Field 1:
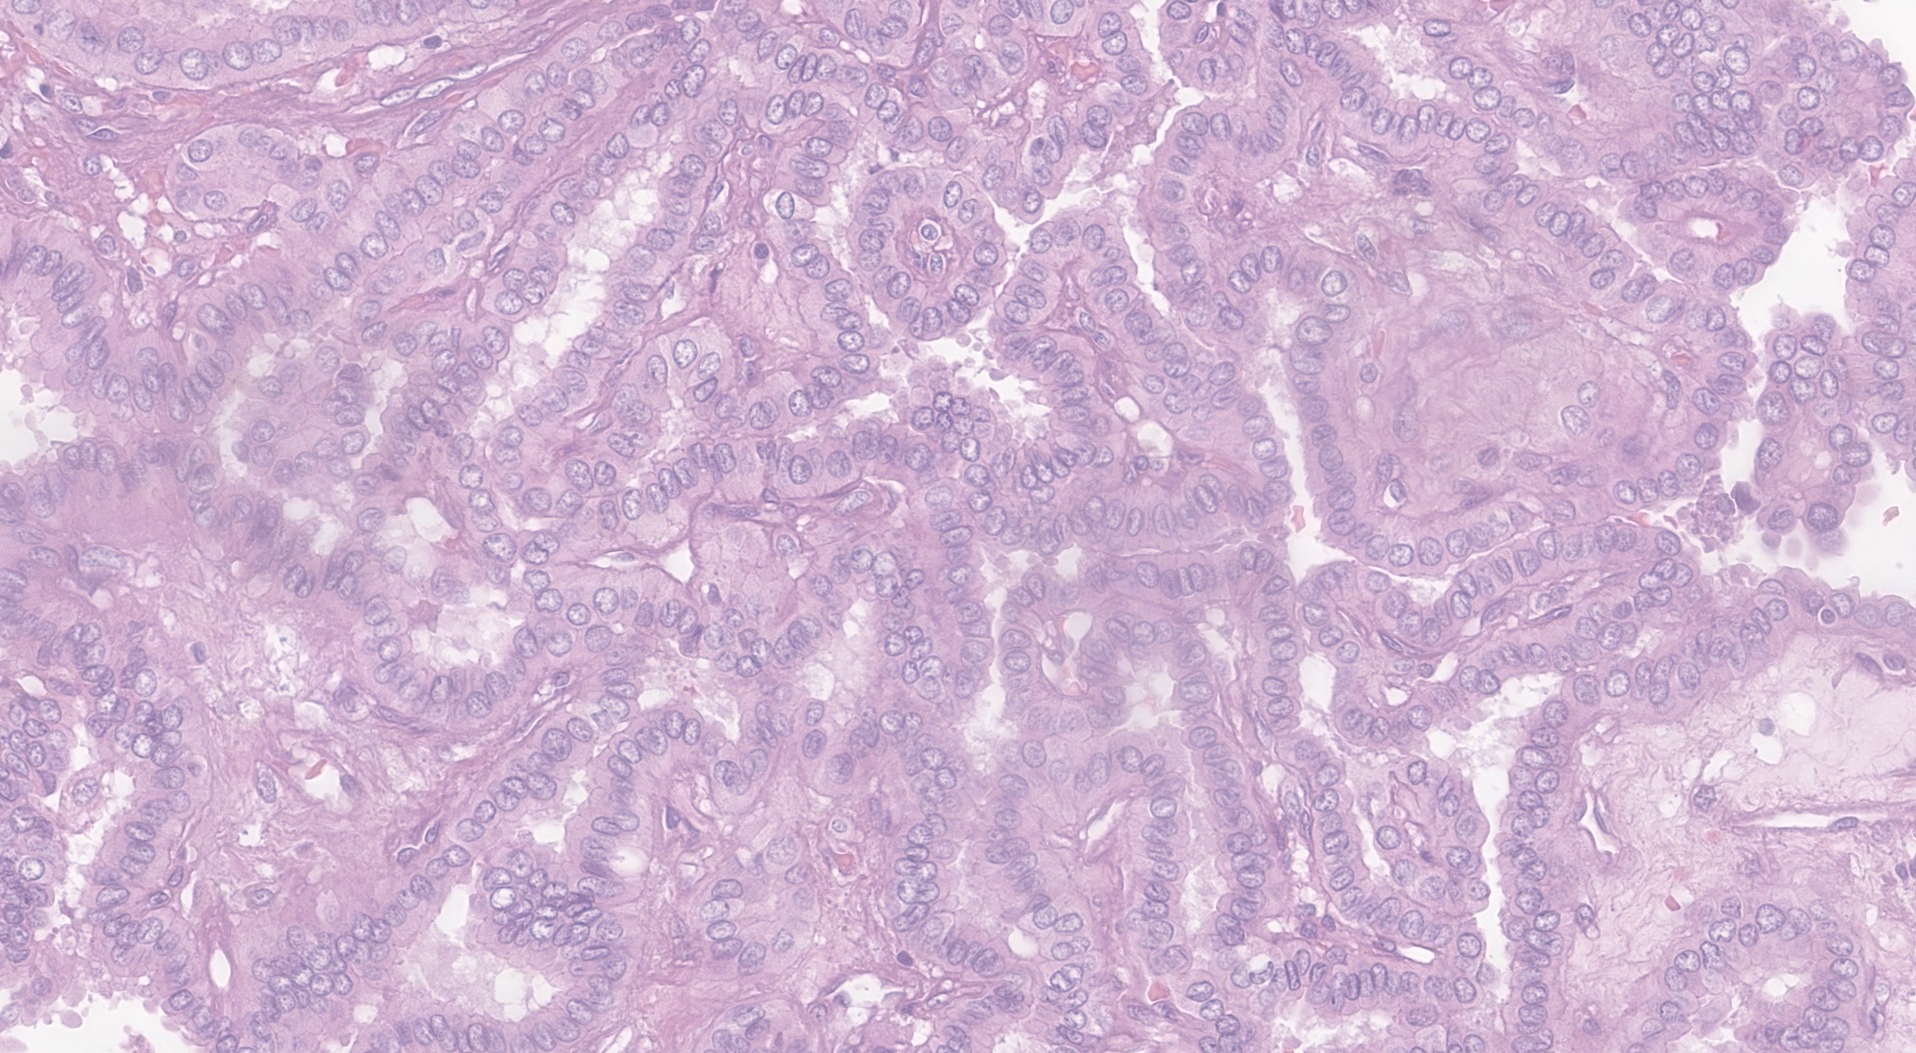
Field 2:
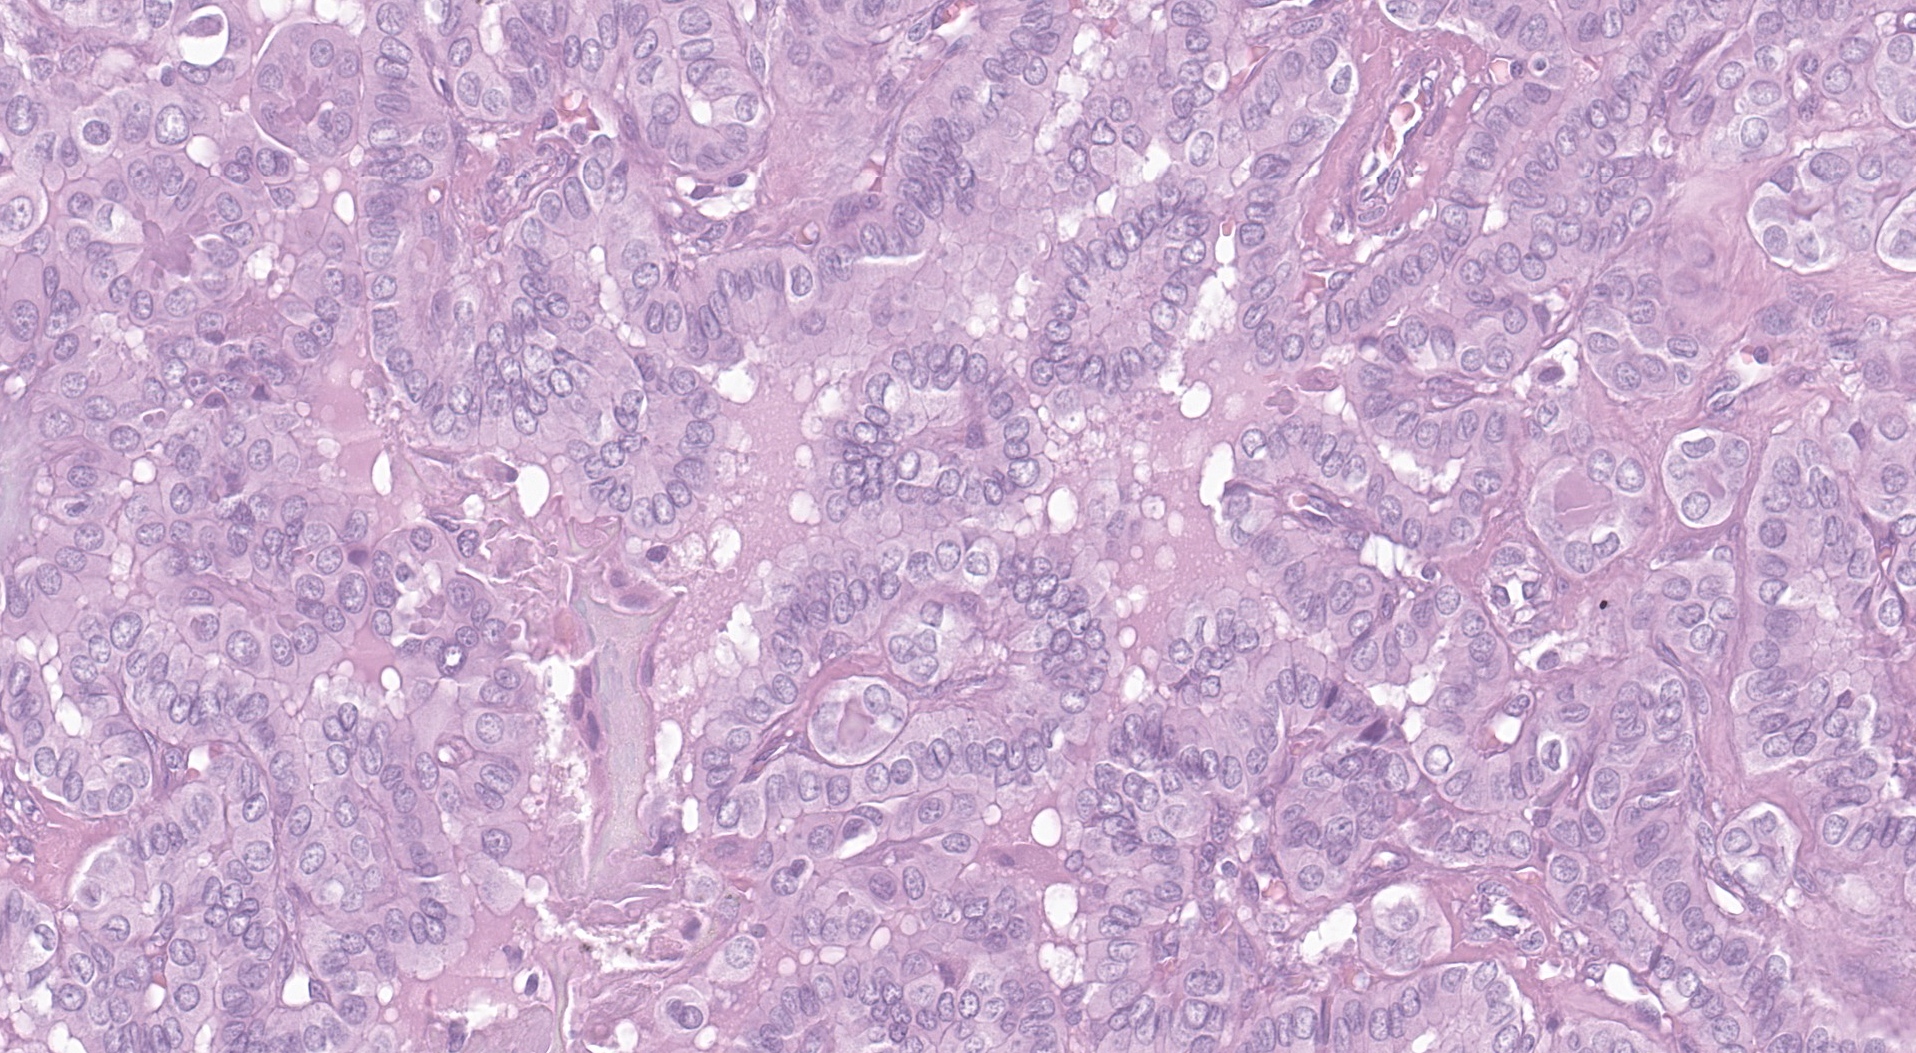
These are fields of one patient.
Thyroid, H&E.
The findings are consistent with papillary carcinoma of the thyroid.